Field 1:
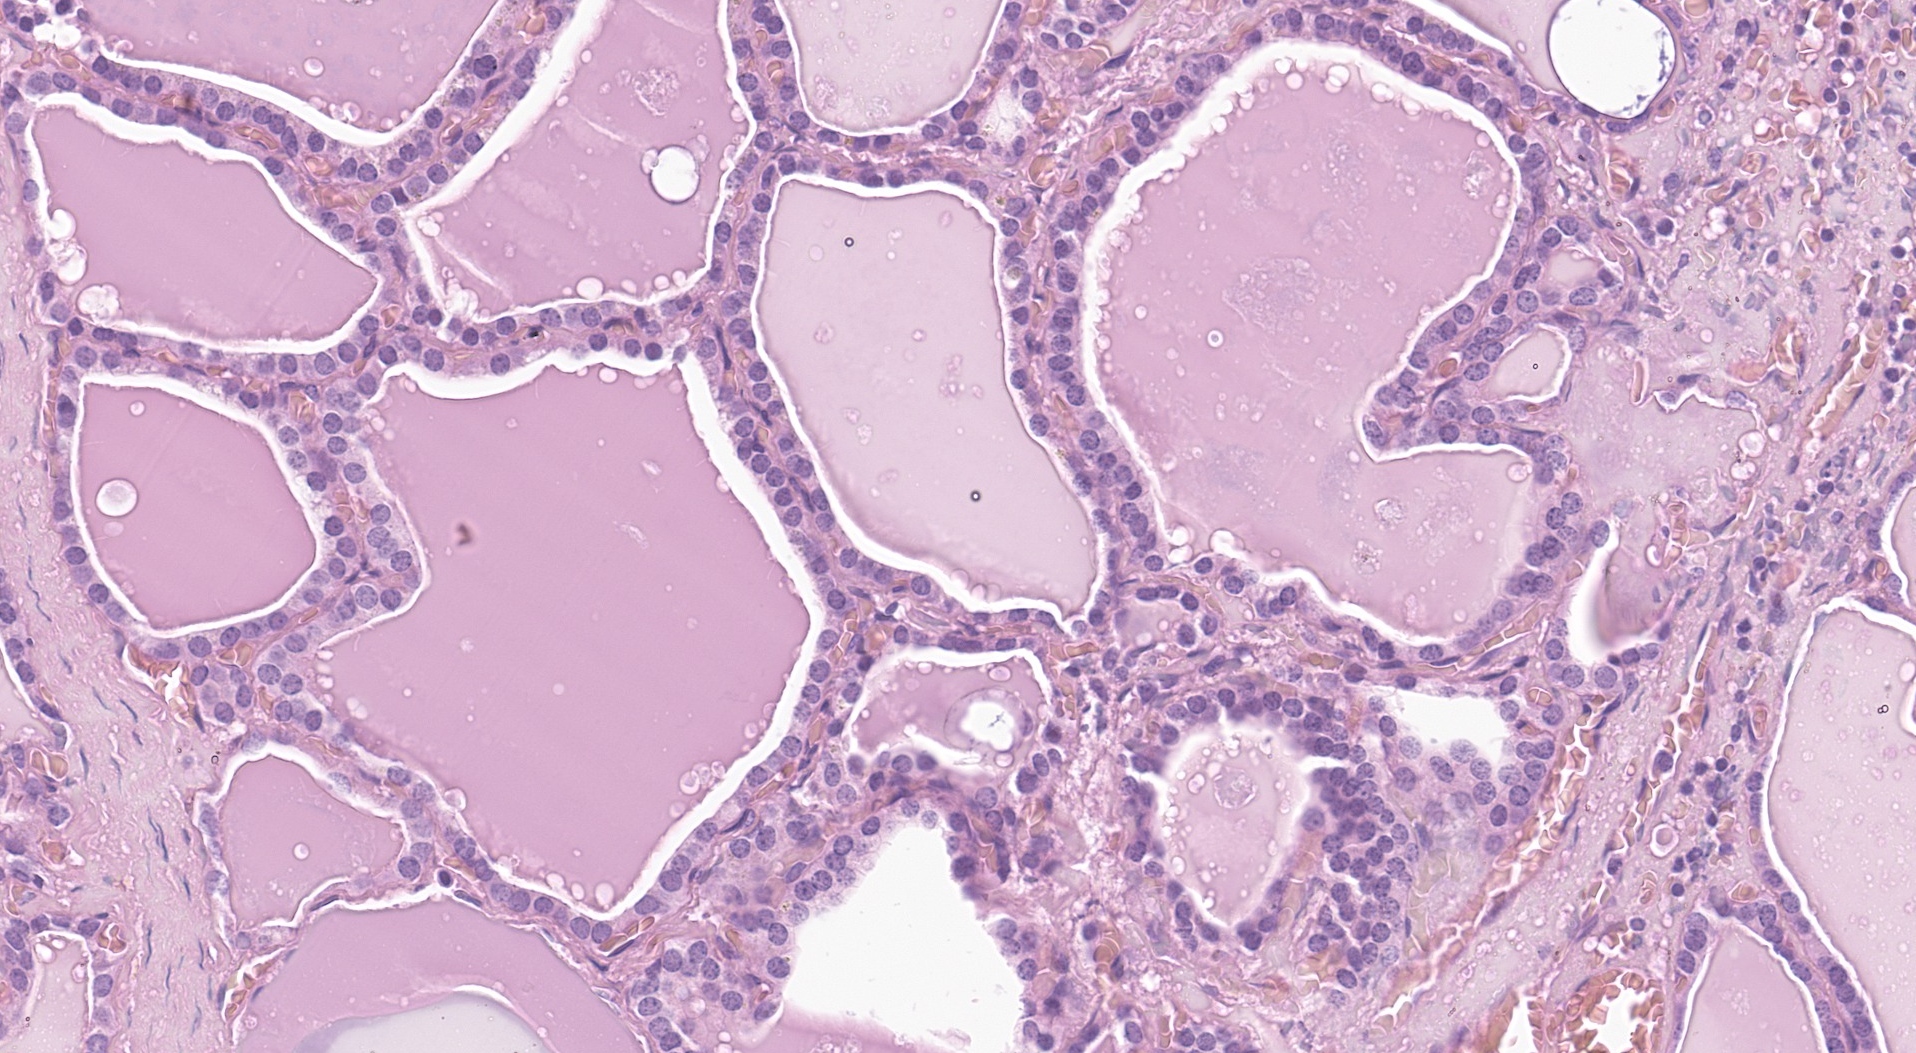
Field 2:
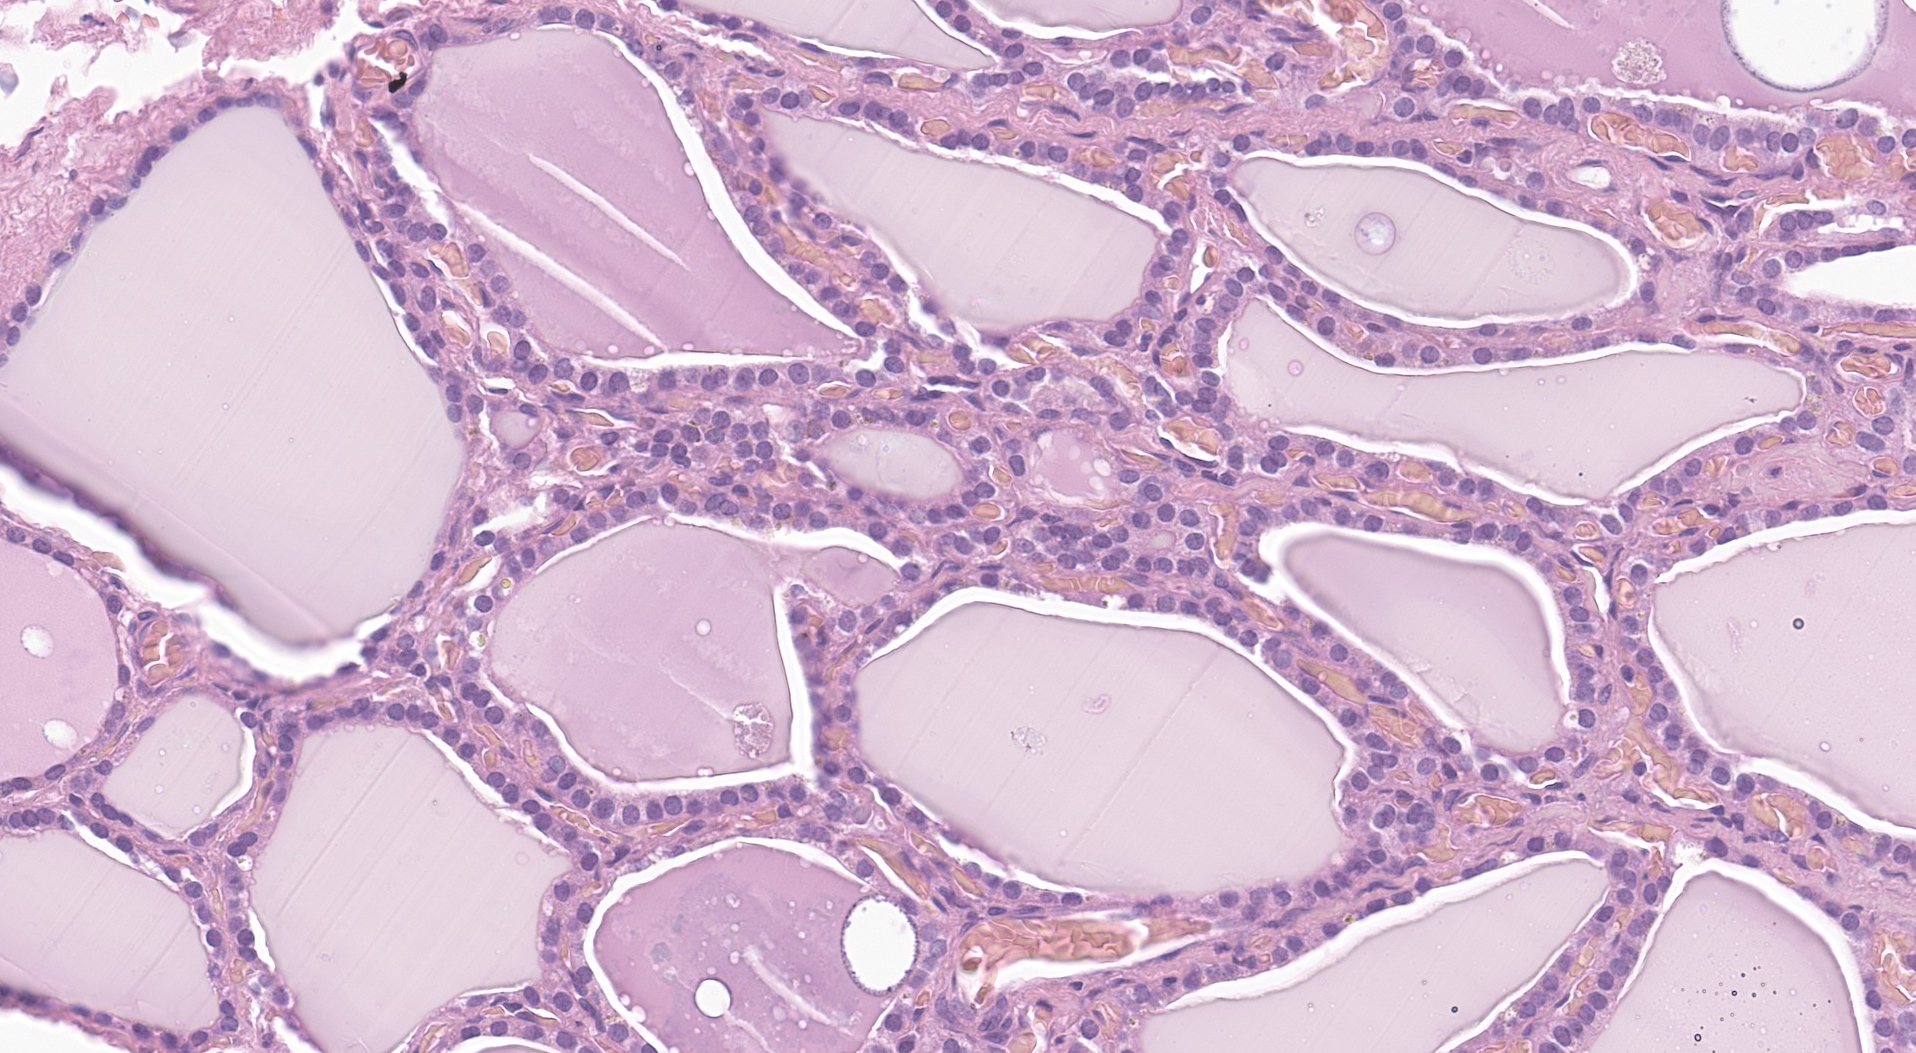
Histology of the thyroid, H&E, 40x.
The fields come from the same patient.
Findings: no sign of papillary carcinoma.